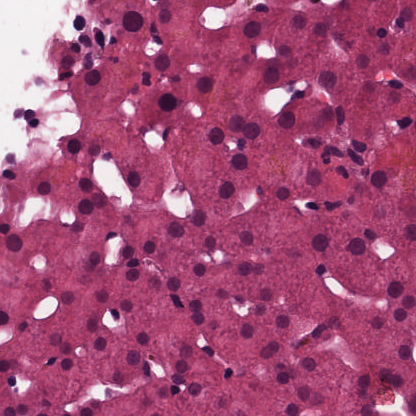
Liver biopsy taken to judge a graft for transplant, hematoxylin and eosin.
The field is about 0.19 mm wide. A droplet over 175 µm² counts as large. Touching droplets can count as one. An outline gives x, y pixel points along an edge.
No fat droplets are marked in this field.